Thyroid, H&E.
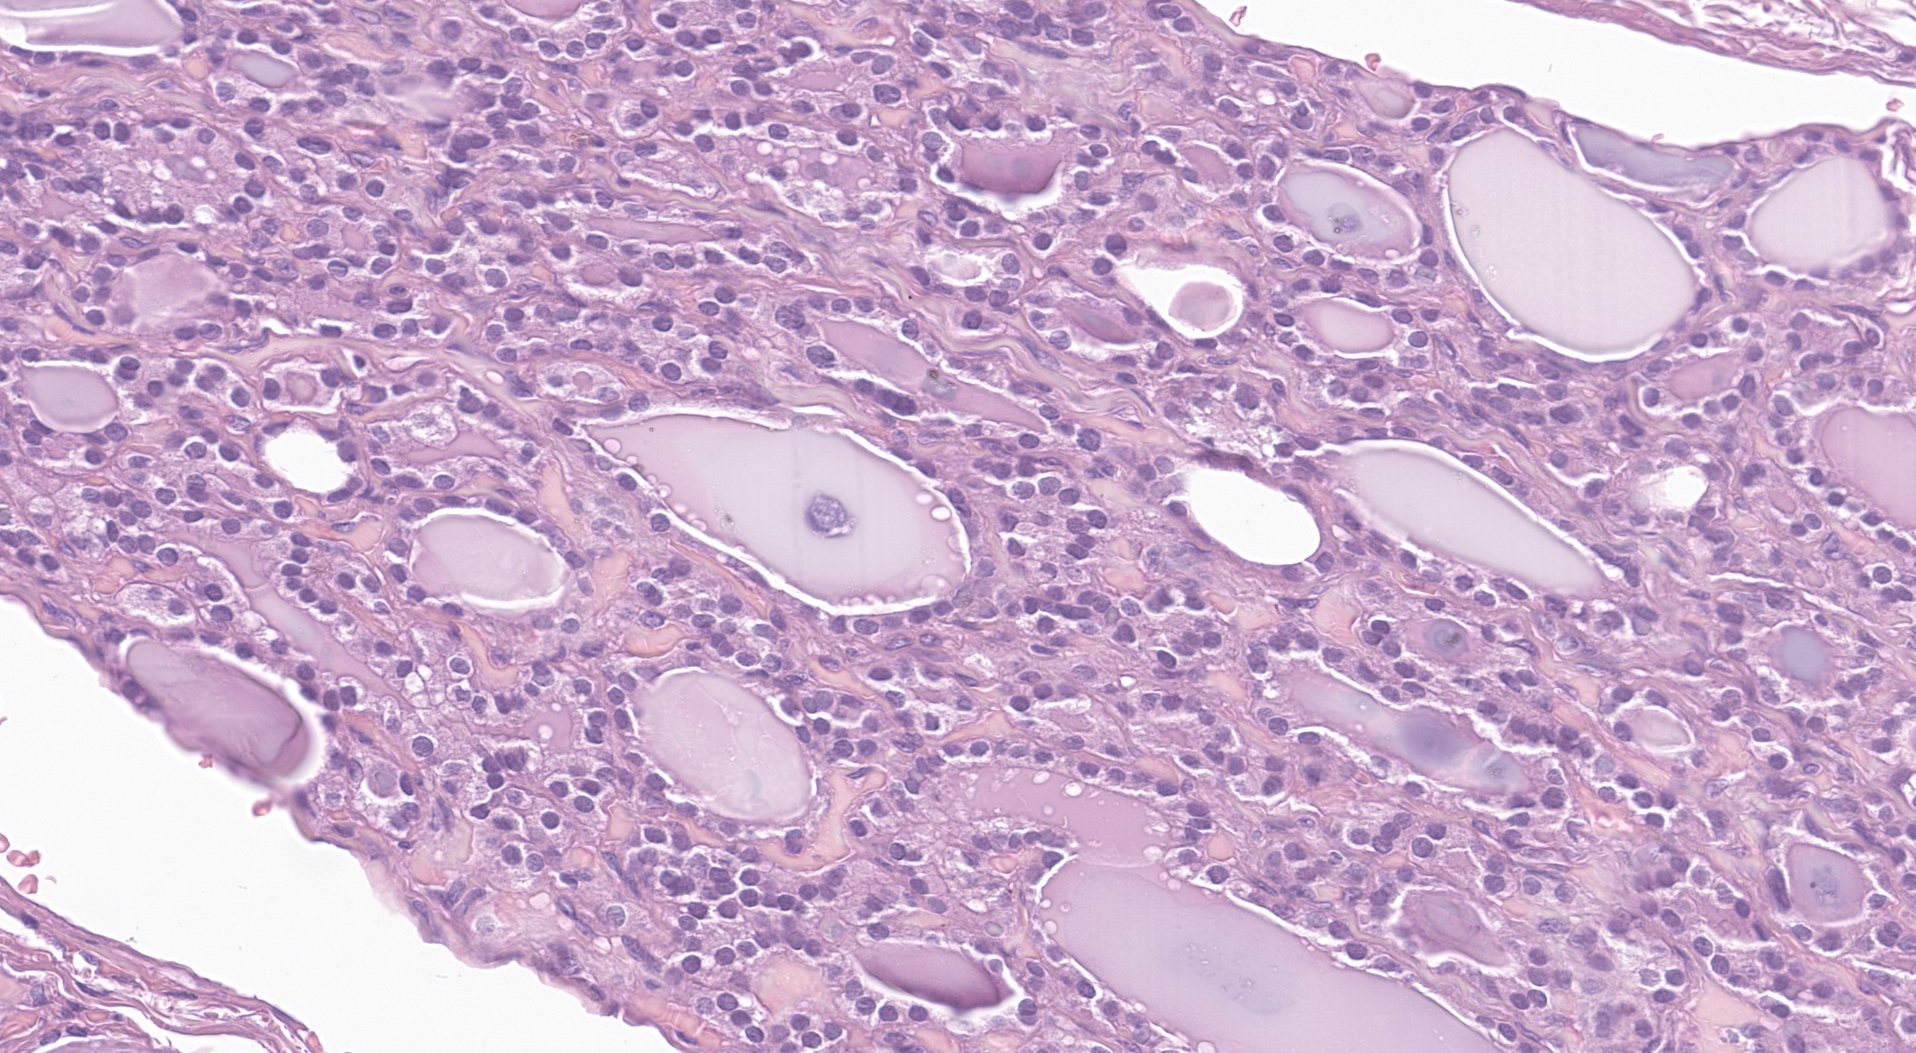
Impression: thyroid tissue without features of papillary carcinoma.